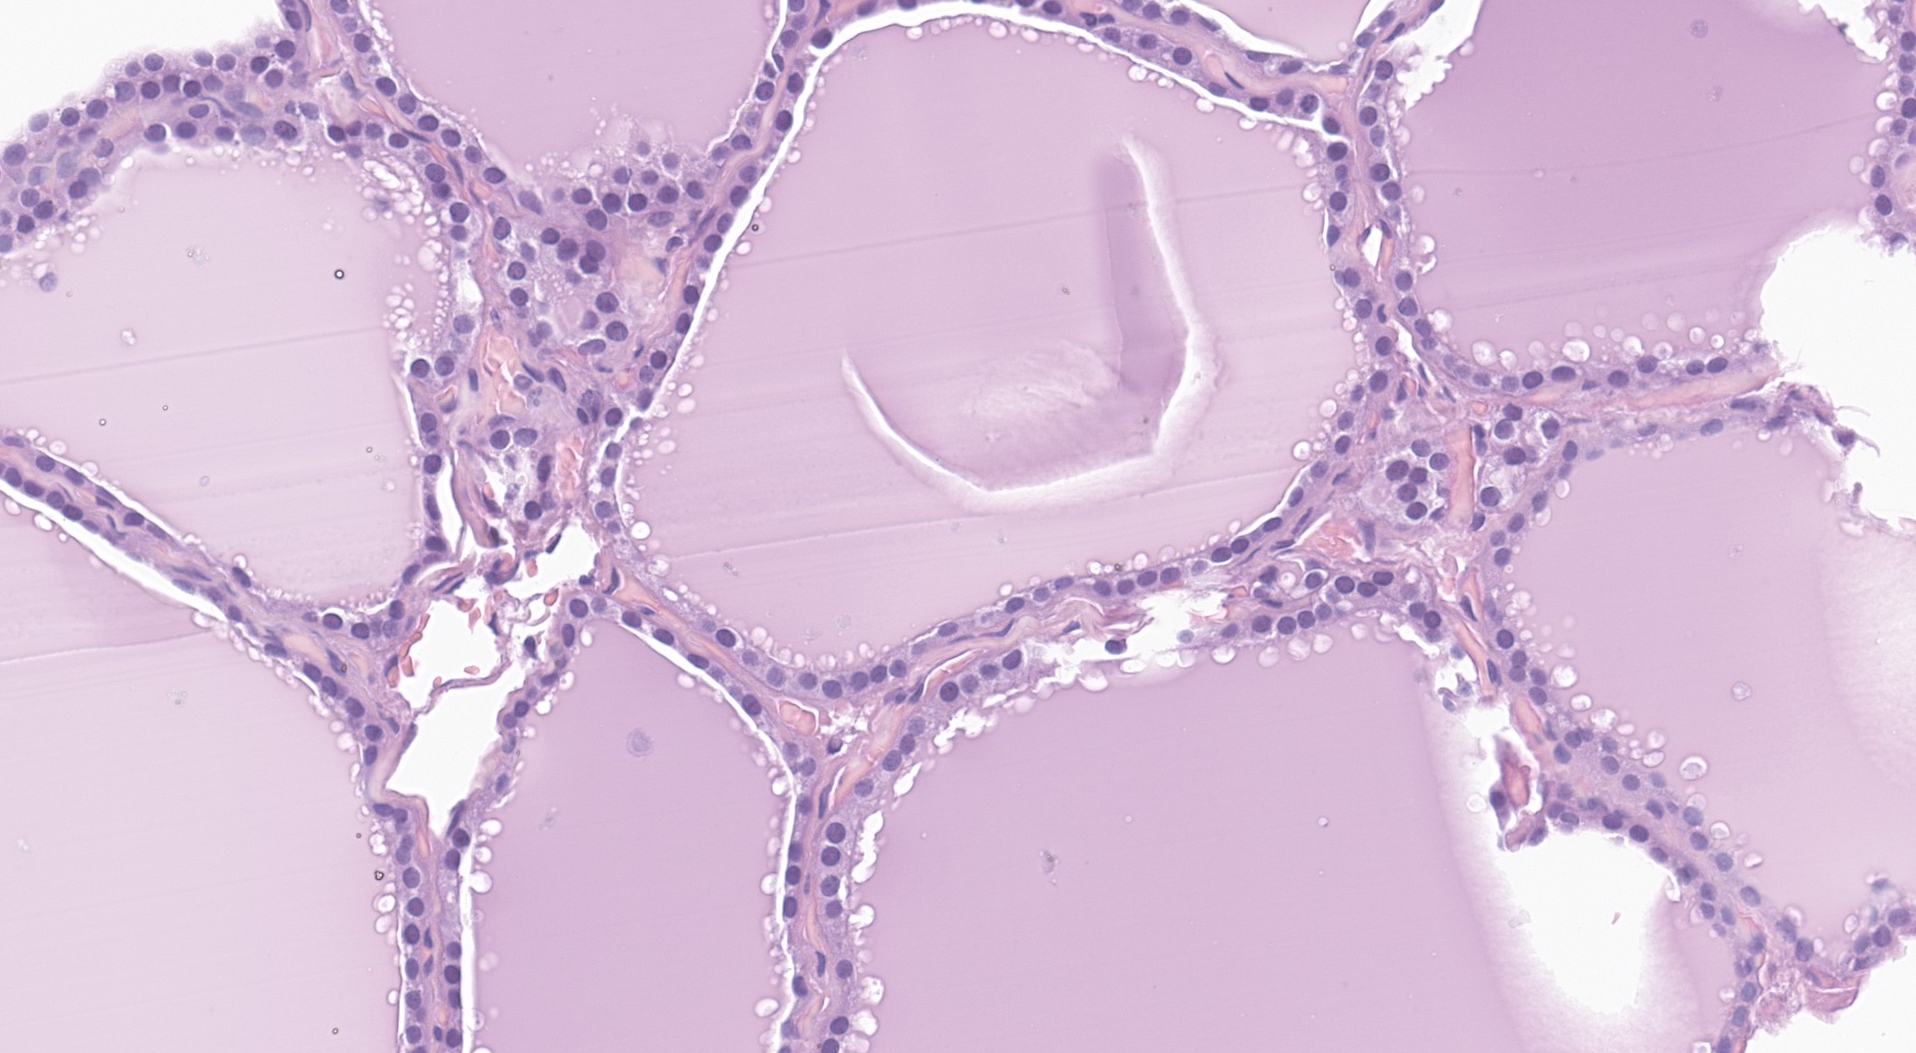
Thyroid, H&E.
This thyroid tissue does not look like papillary carcinoma.